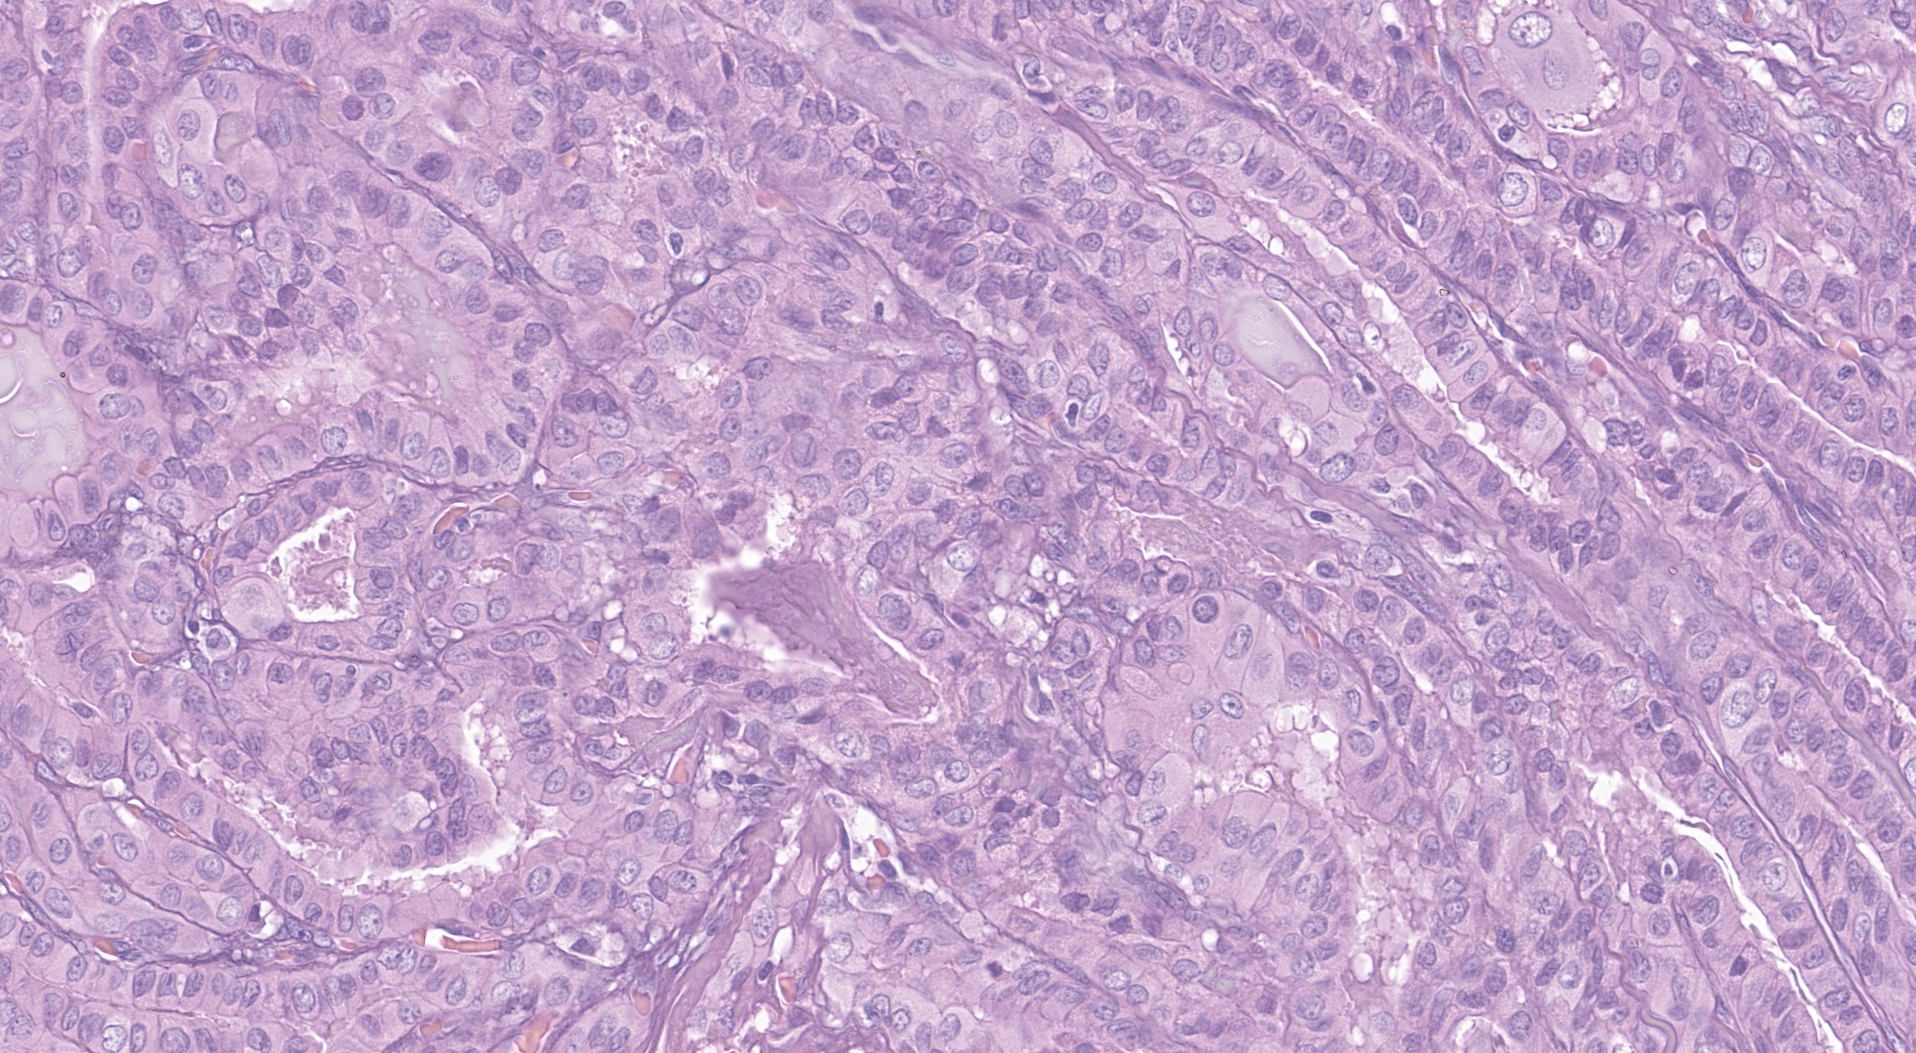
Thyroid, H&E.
The tissue shows features of papillary thyroid carcinoma.